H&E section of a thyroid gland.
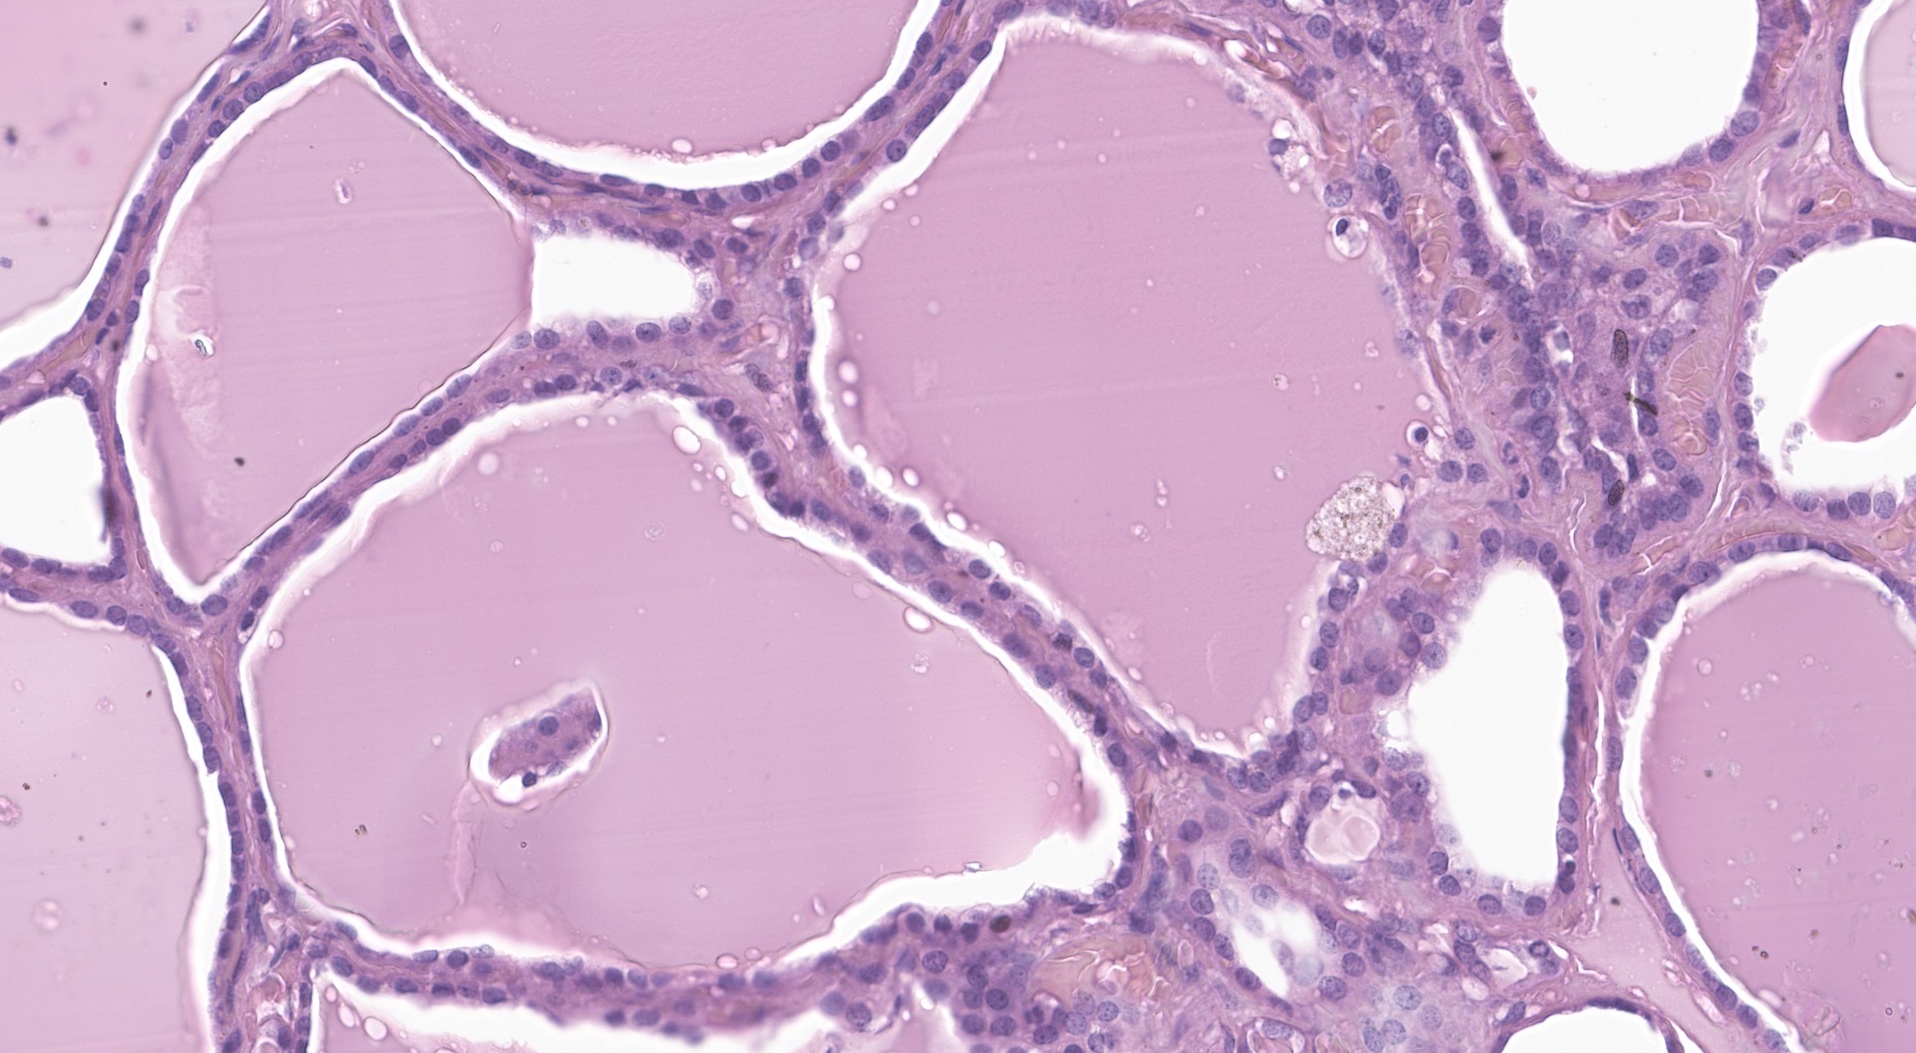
Findings: no features of papillary thyroid carcinoma.